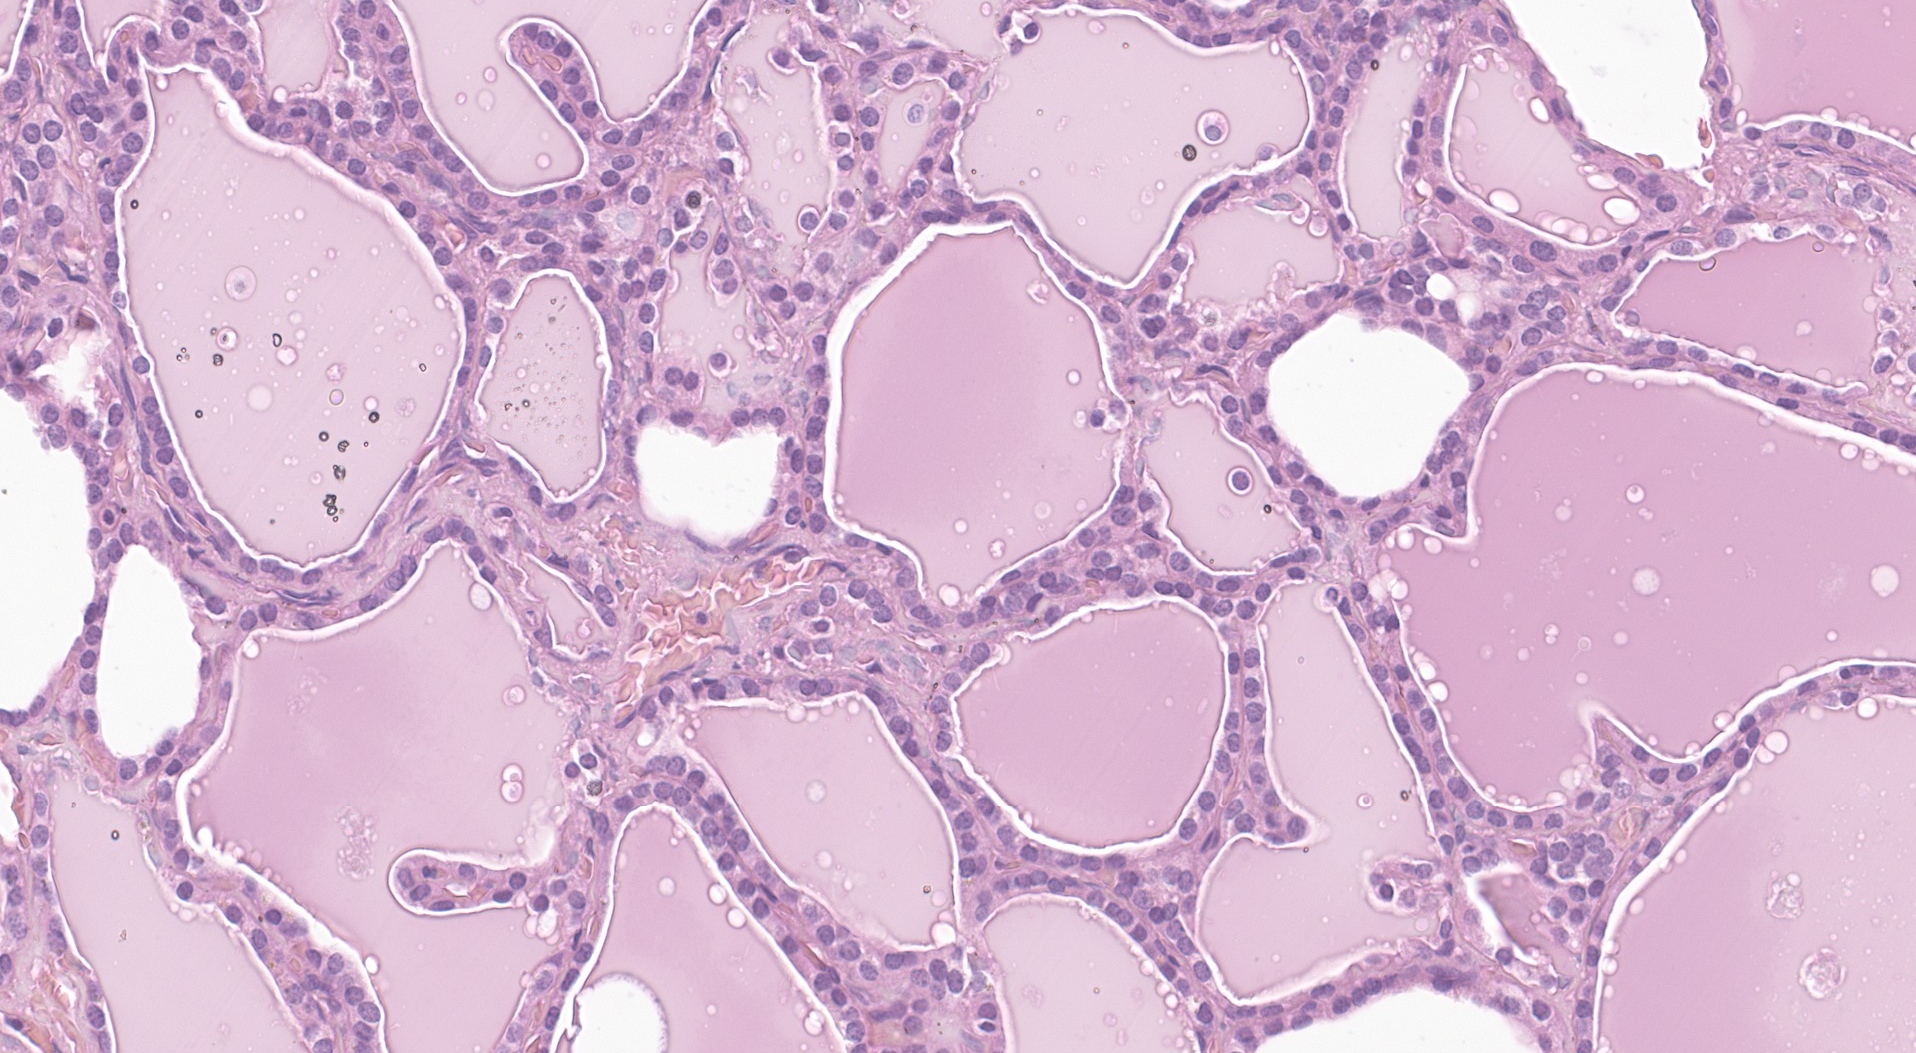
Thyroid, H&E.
Microscopy: no features of papillary thyroid carcinoma.